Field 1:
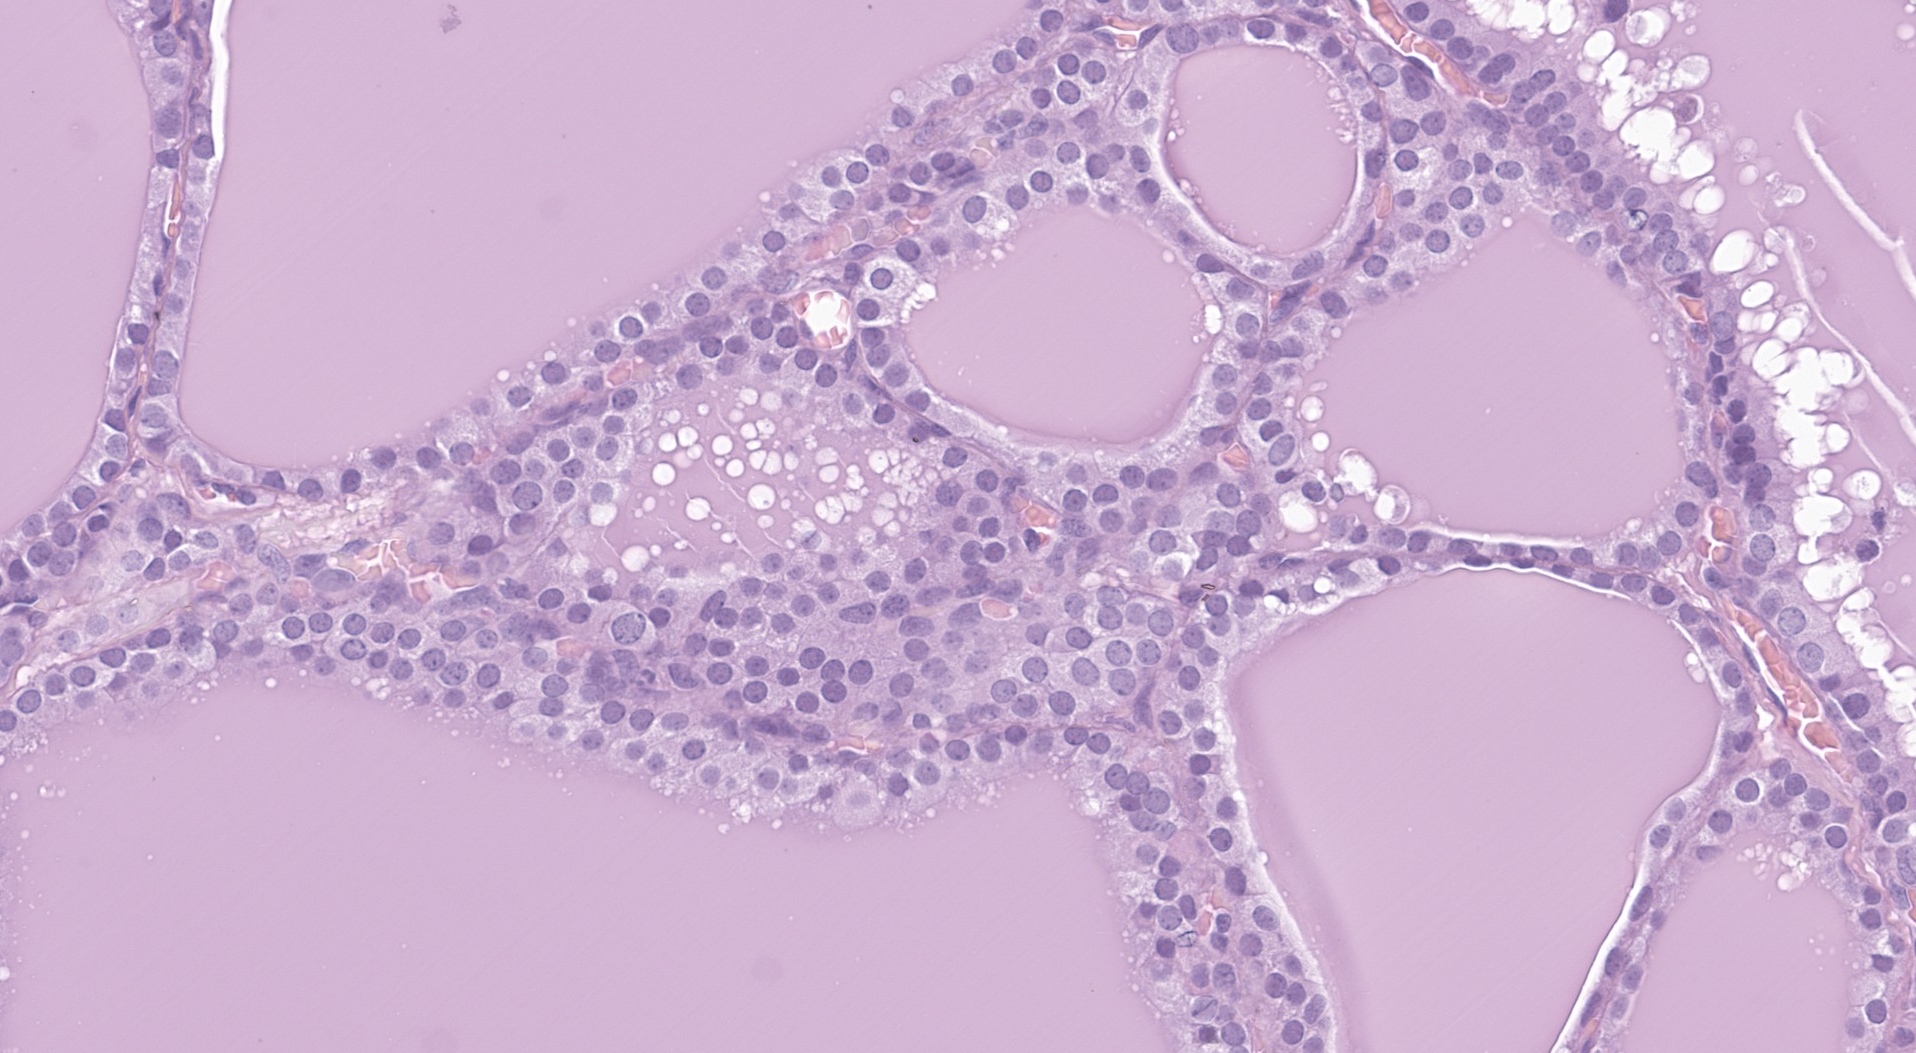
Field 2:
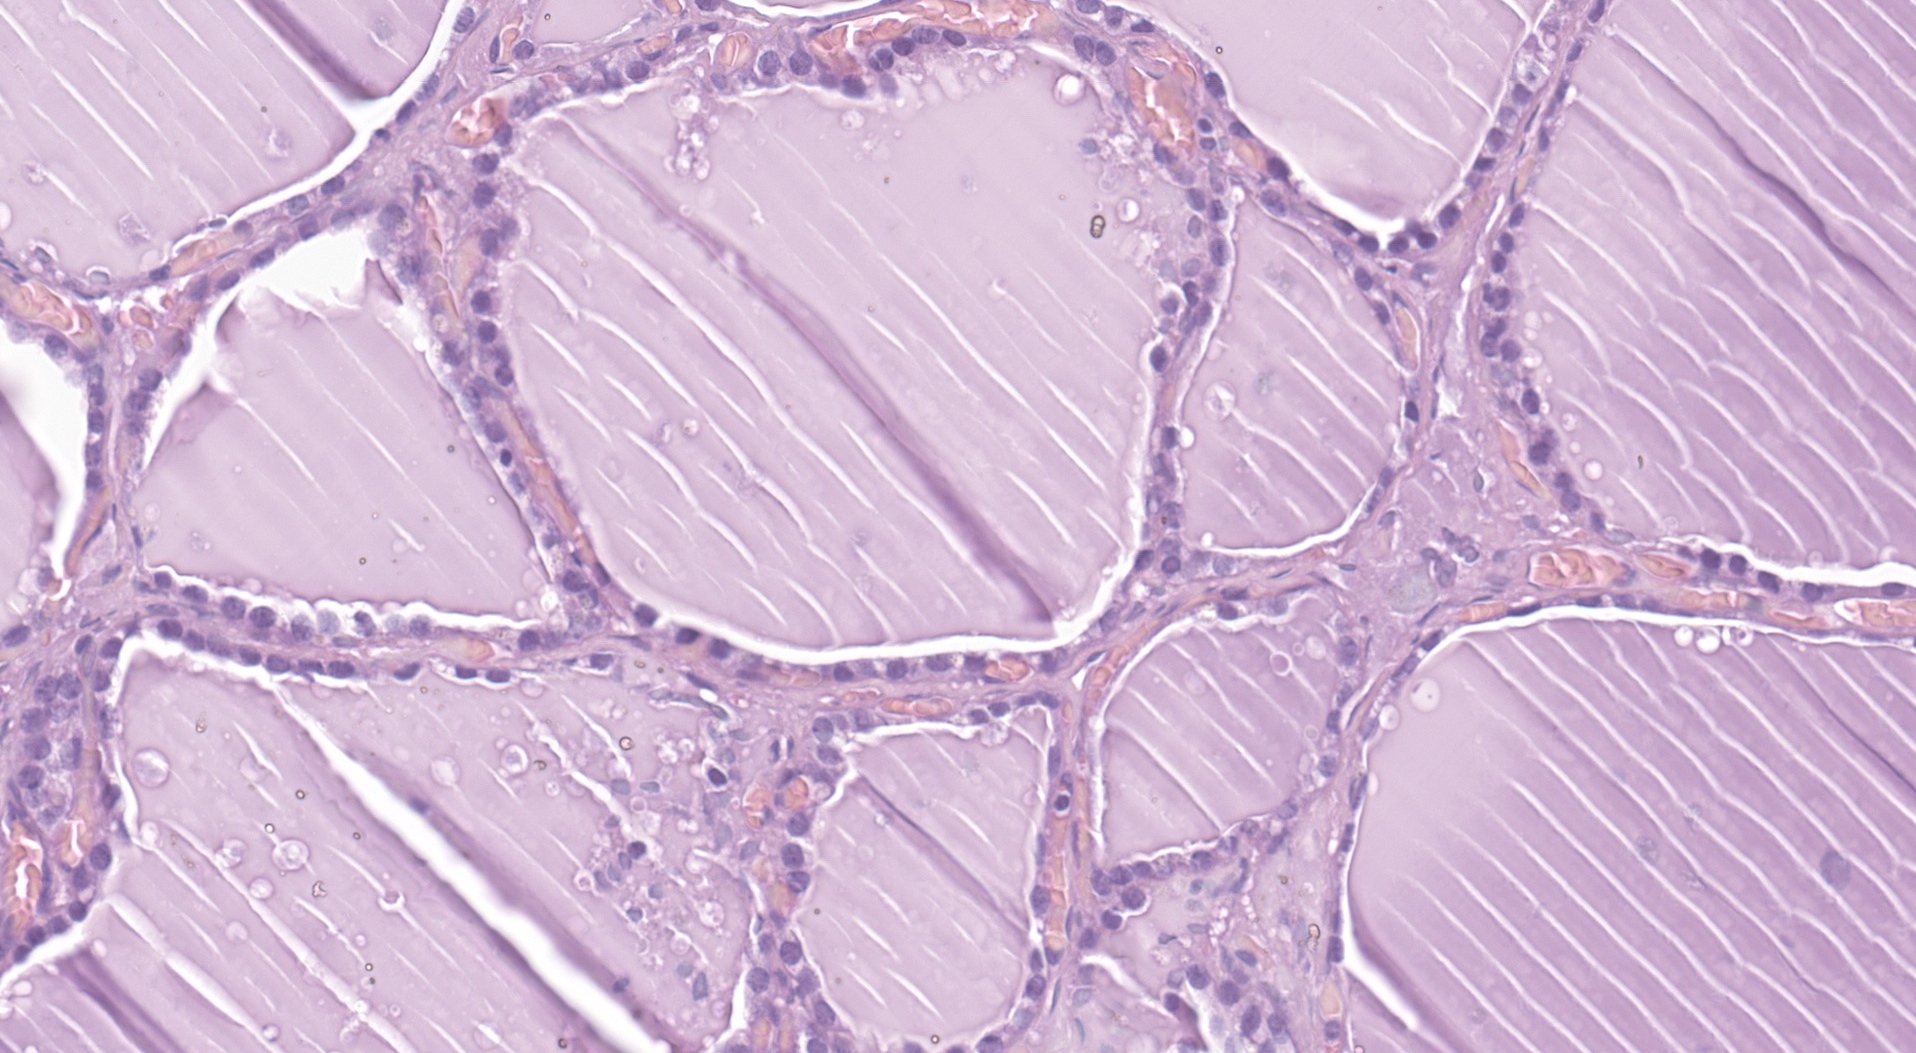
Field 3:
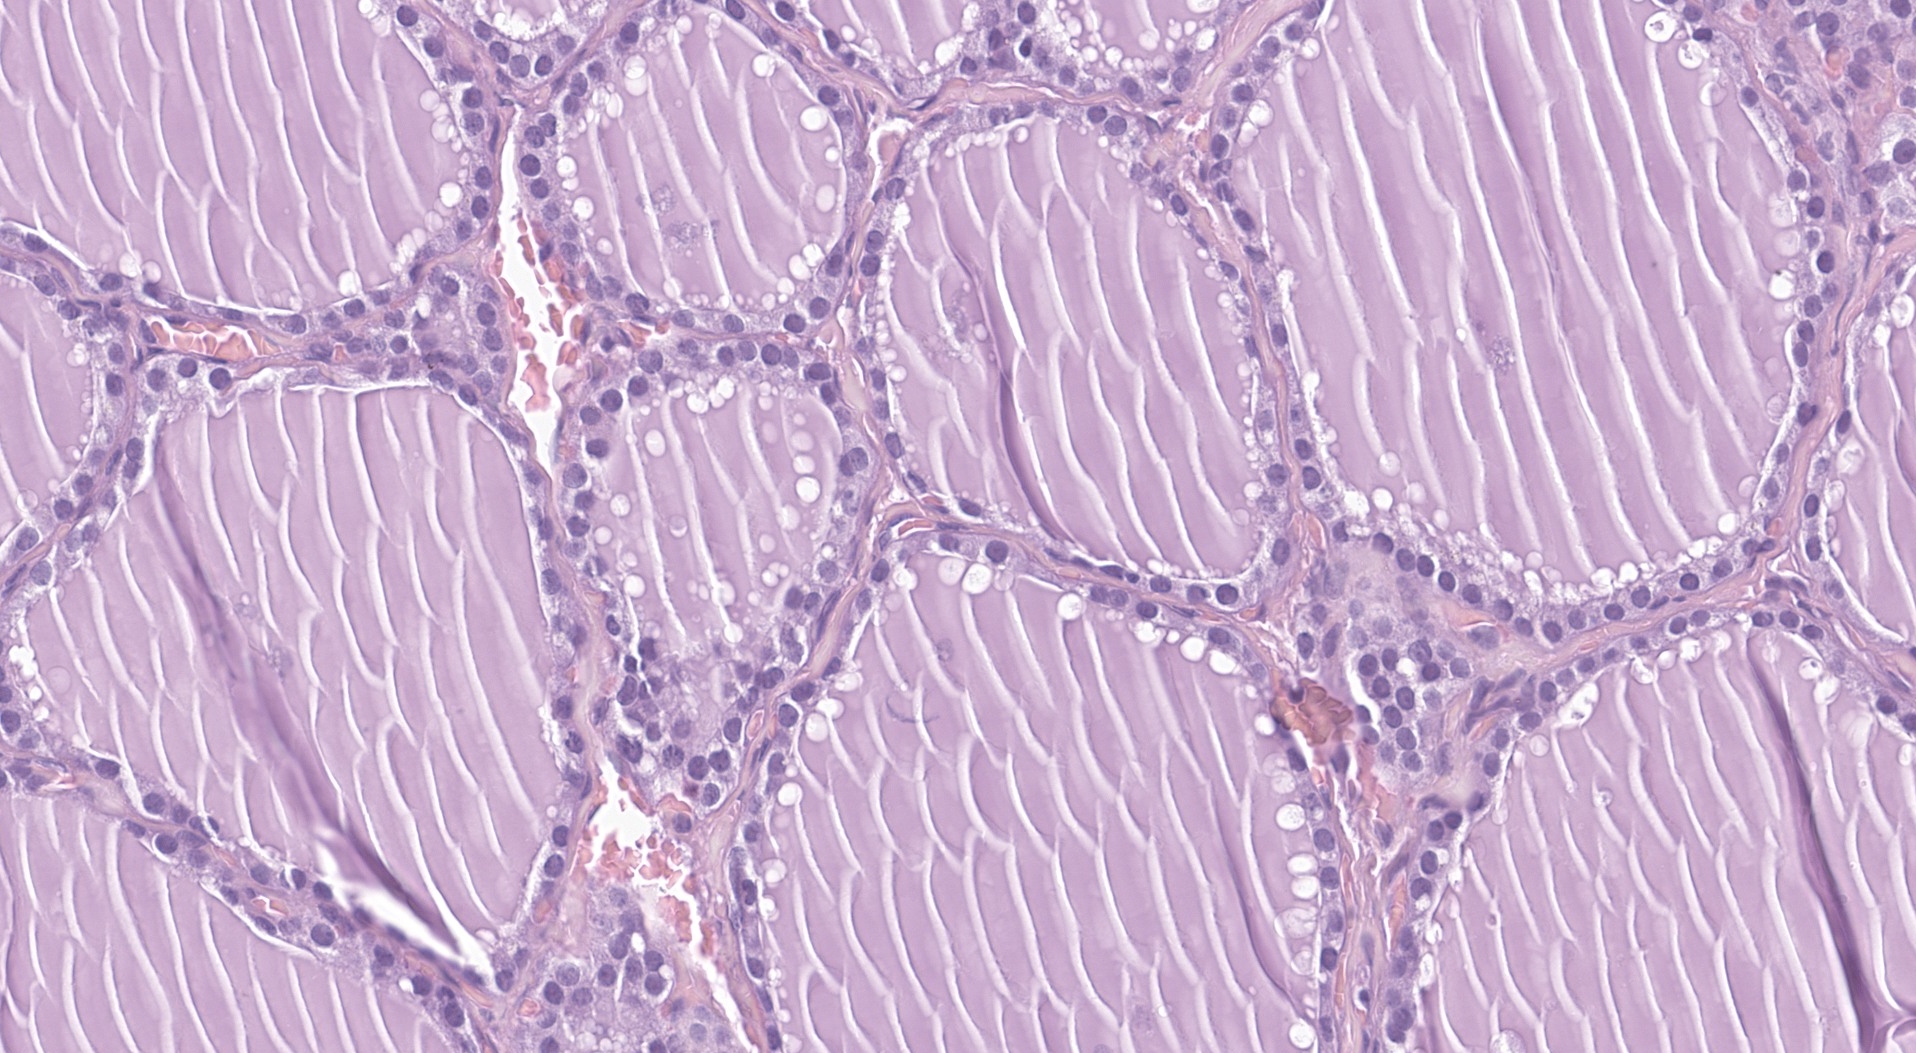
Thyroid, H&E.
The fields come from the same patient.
This thyroid tissue does not look like papillary carcinoma.